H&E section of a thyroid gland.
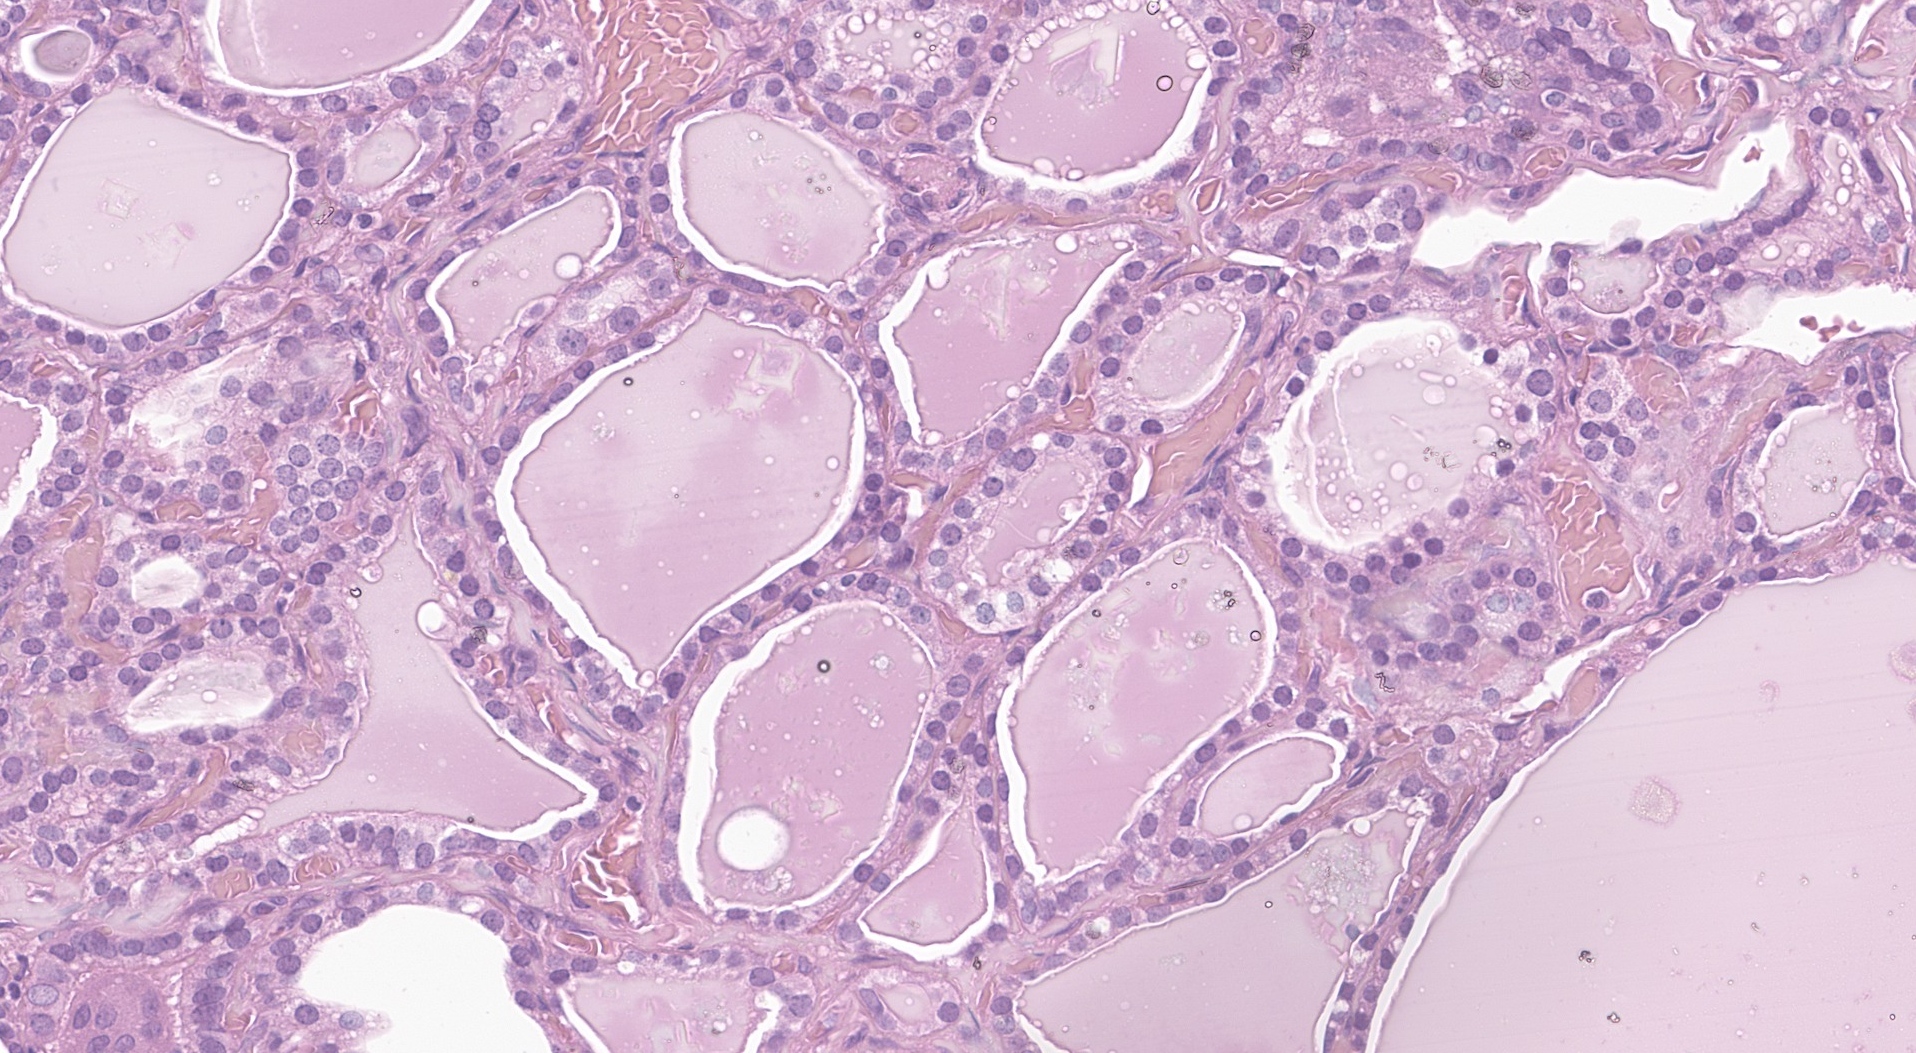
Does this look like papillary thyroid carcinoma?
No. There are no features of papillary thyroid carcinoma.